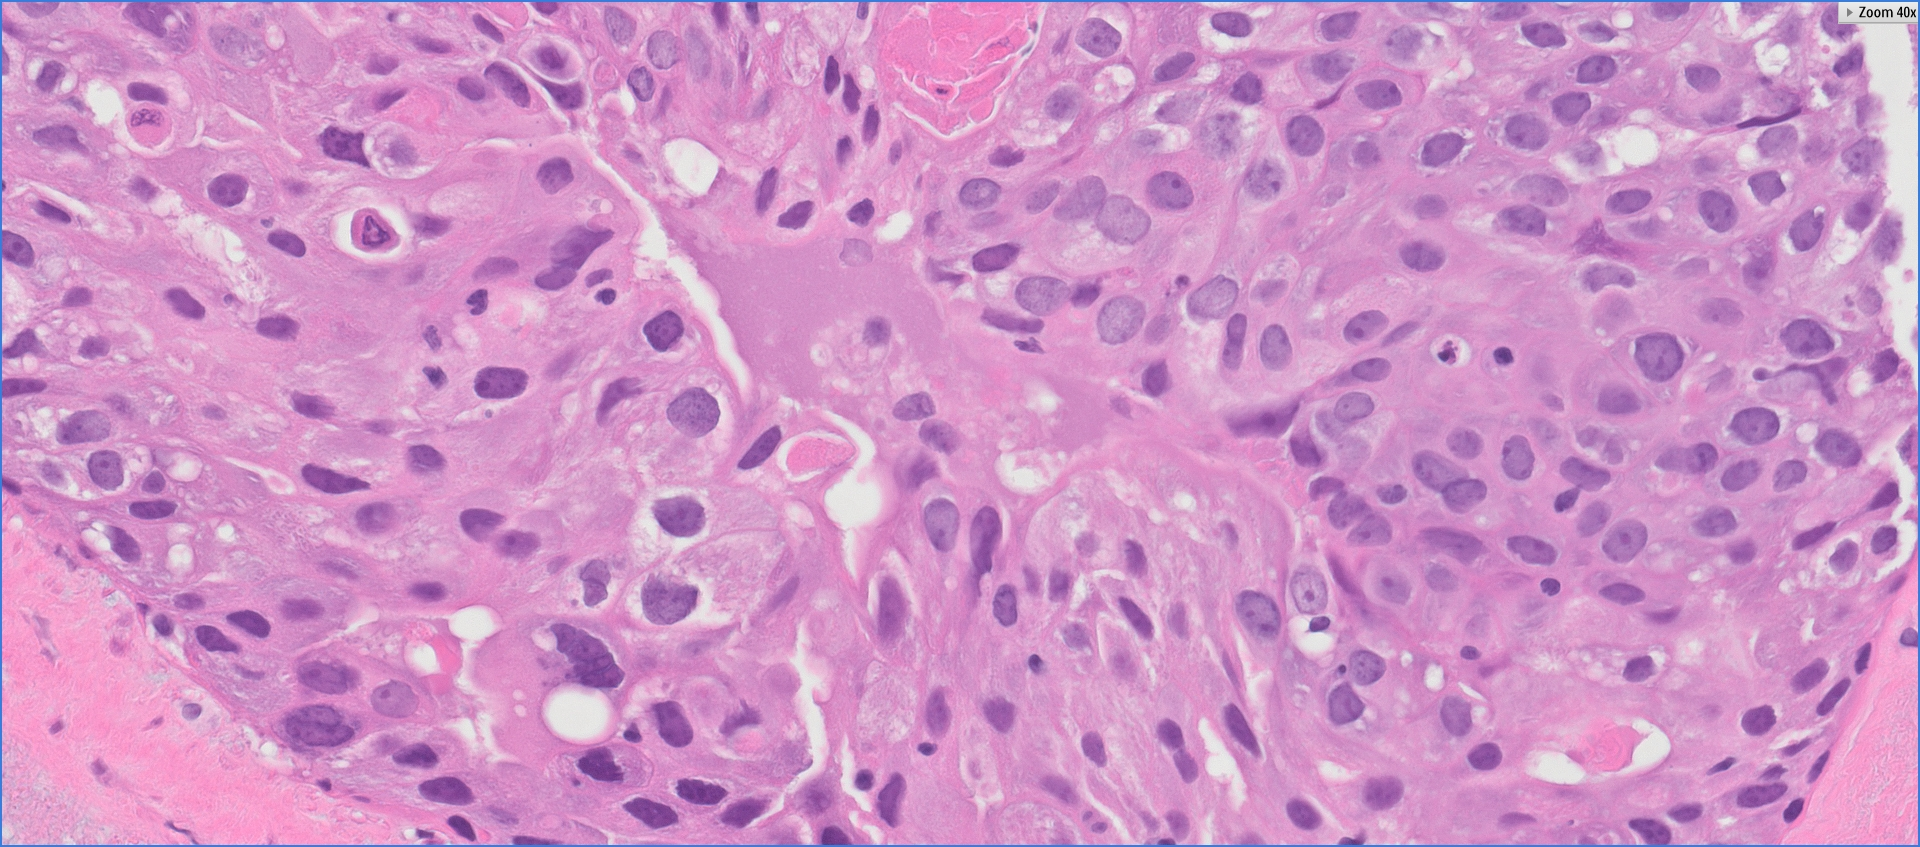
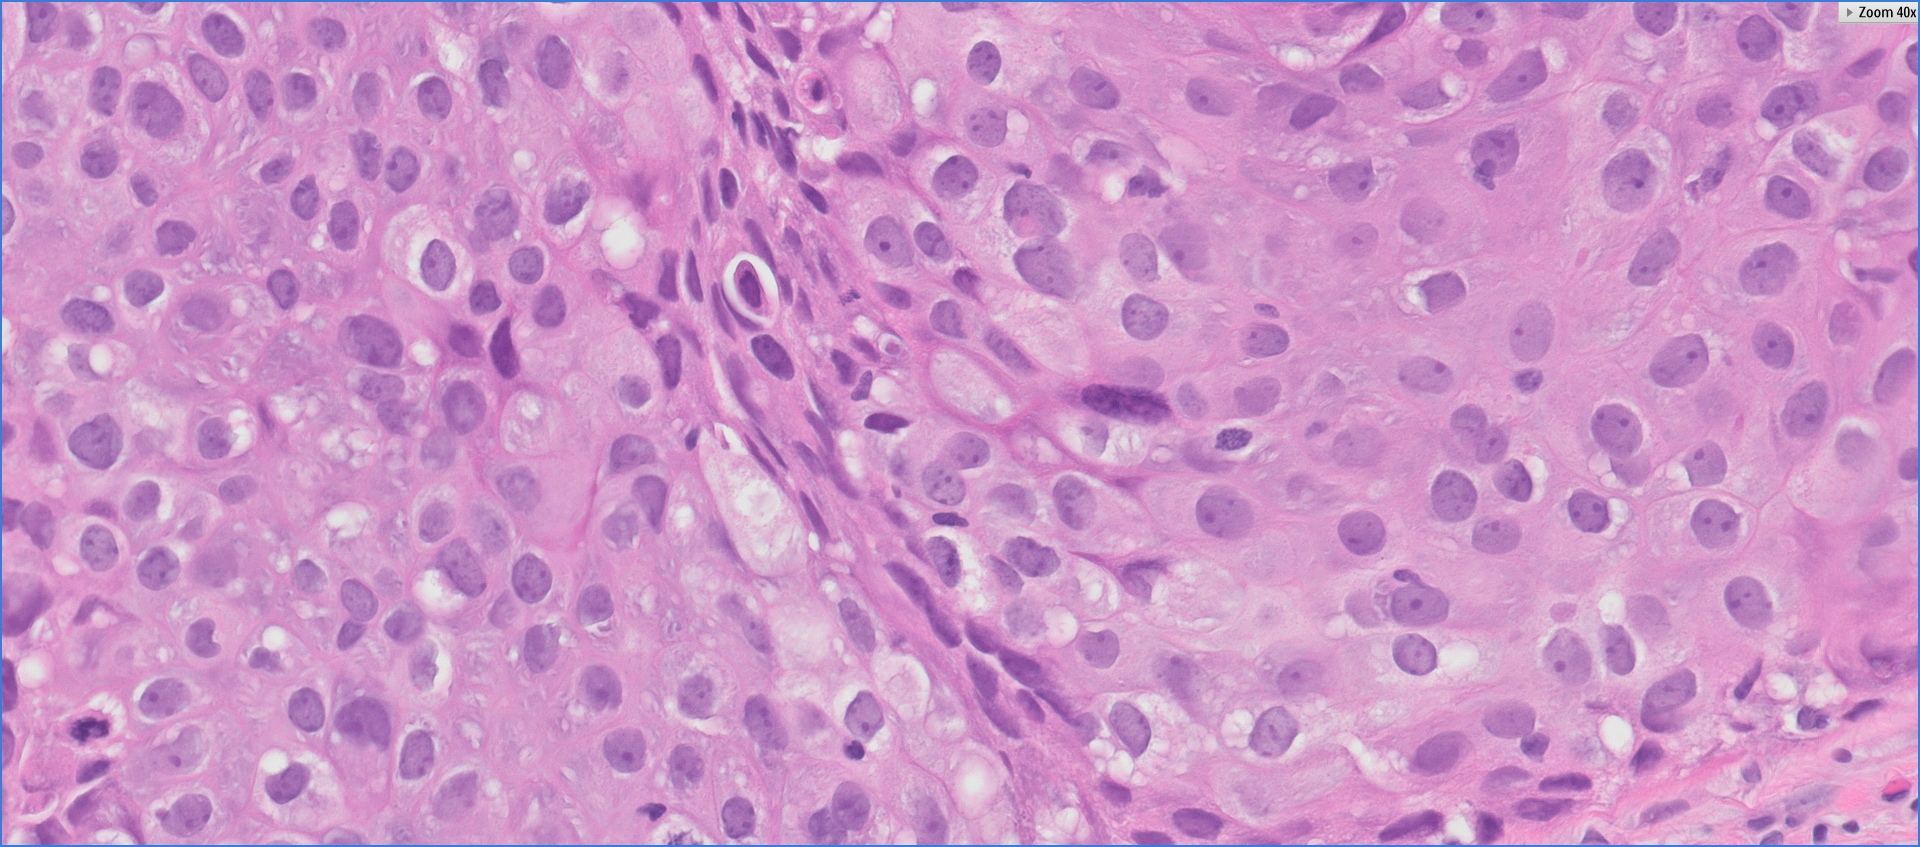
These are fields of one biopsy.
Breast biopsy, H&E.
Intraductal lesion: ductal carcinoma in situ, nuclear grade 3.